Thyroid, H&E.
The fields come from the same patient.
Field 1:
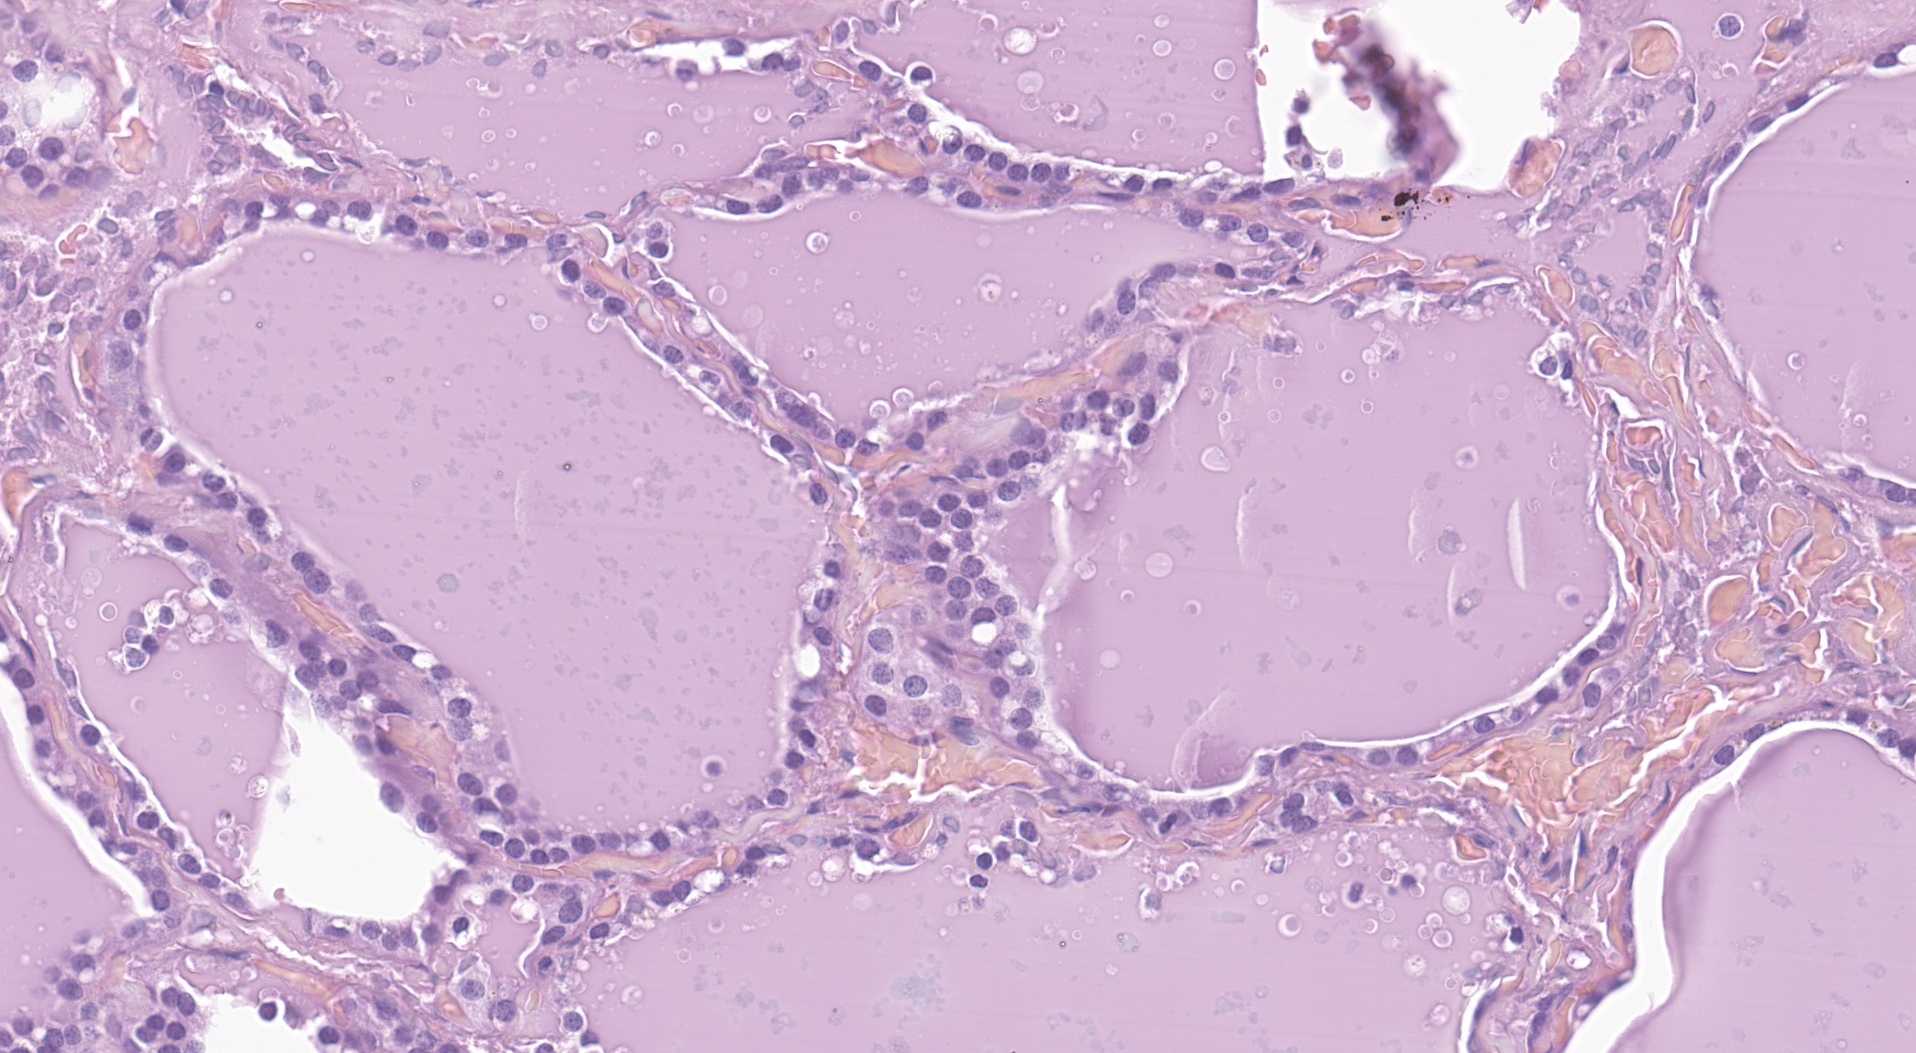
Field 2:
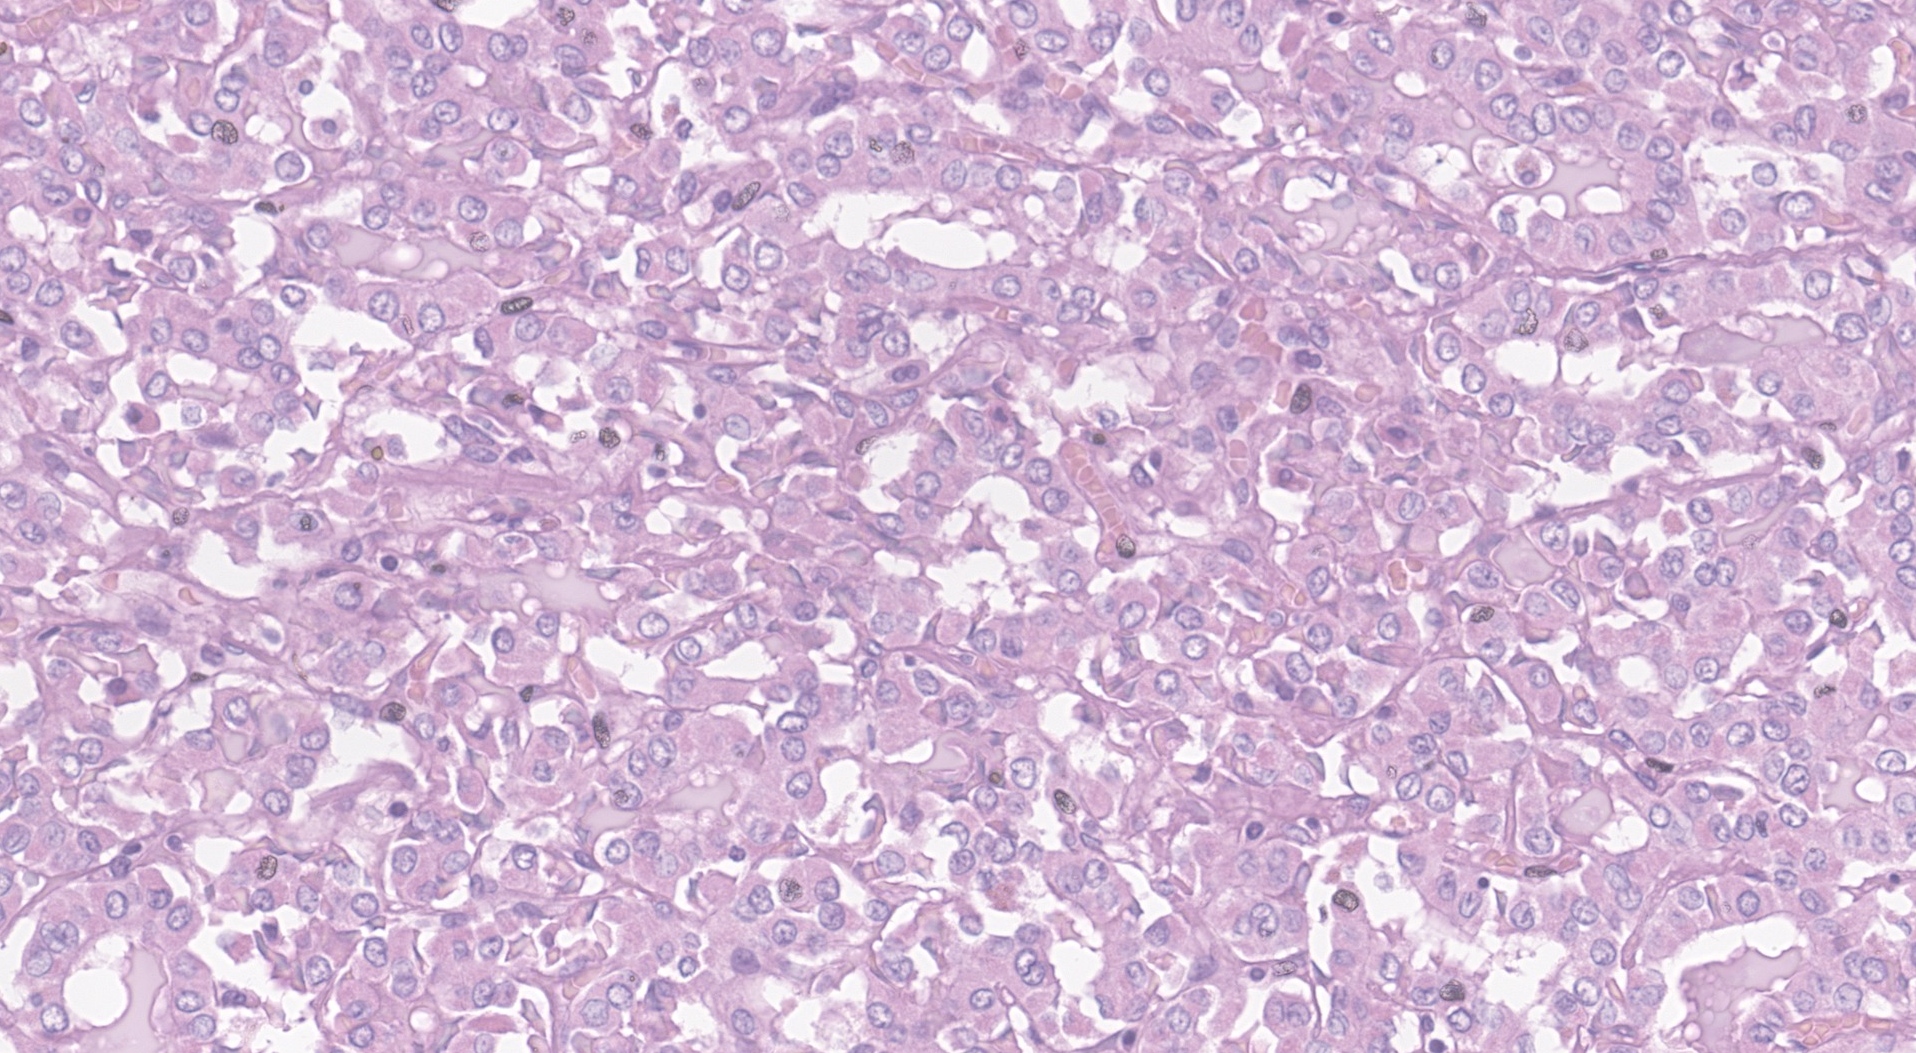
Field 1: no features of papillary thyroid carcinoma.
Field 2: features of papillary thyroid carcinoma.